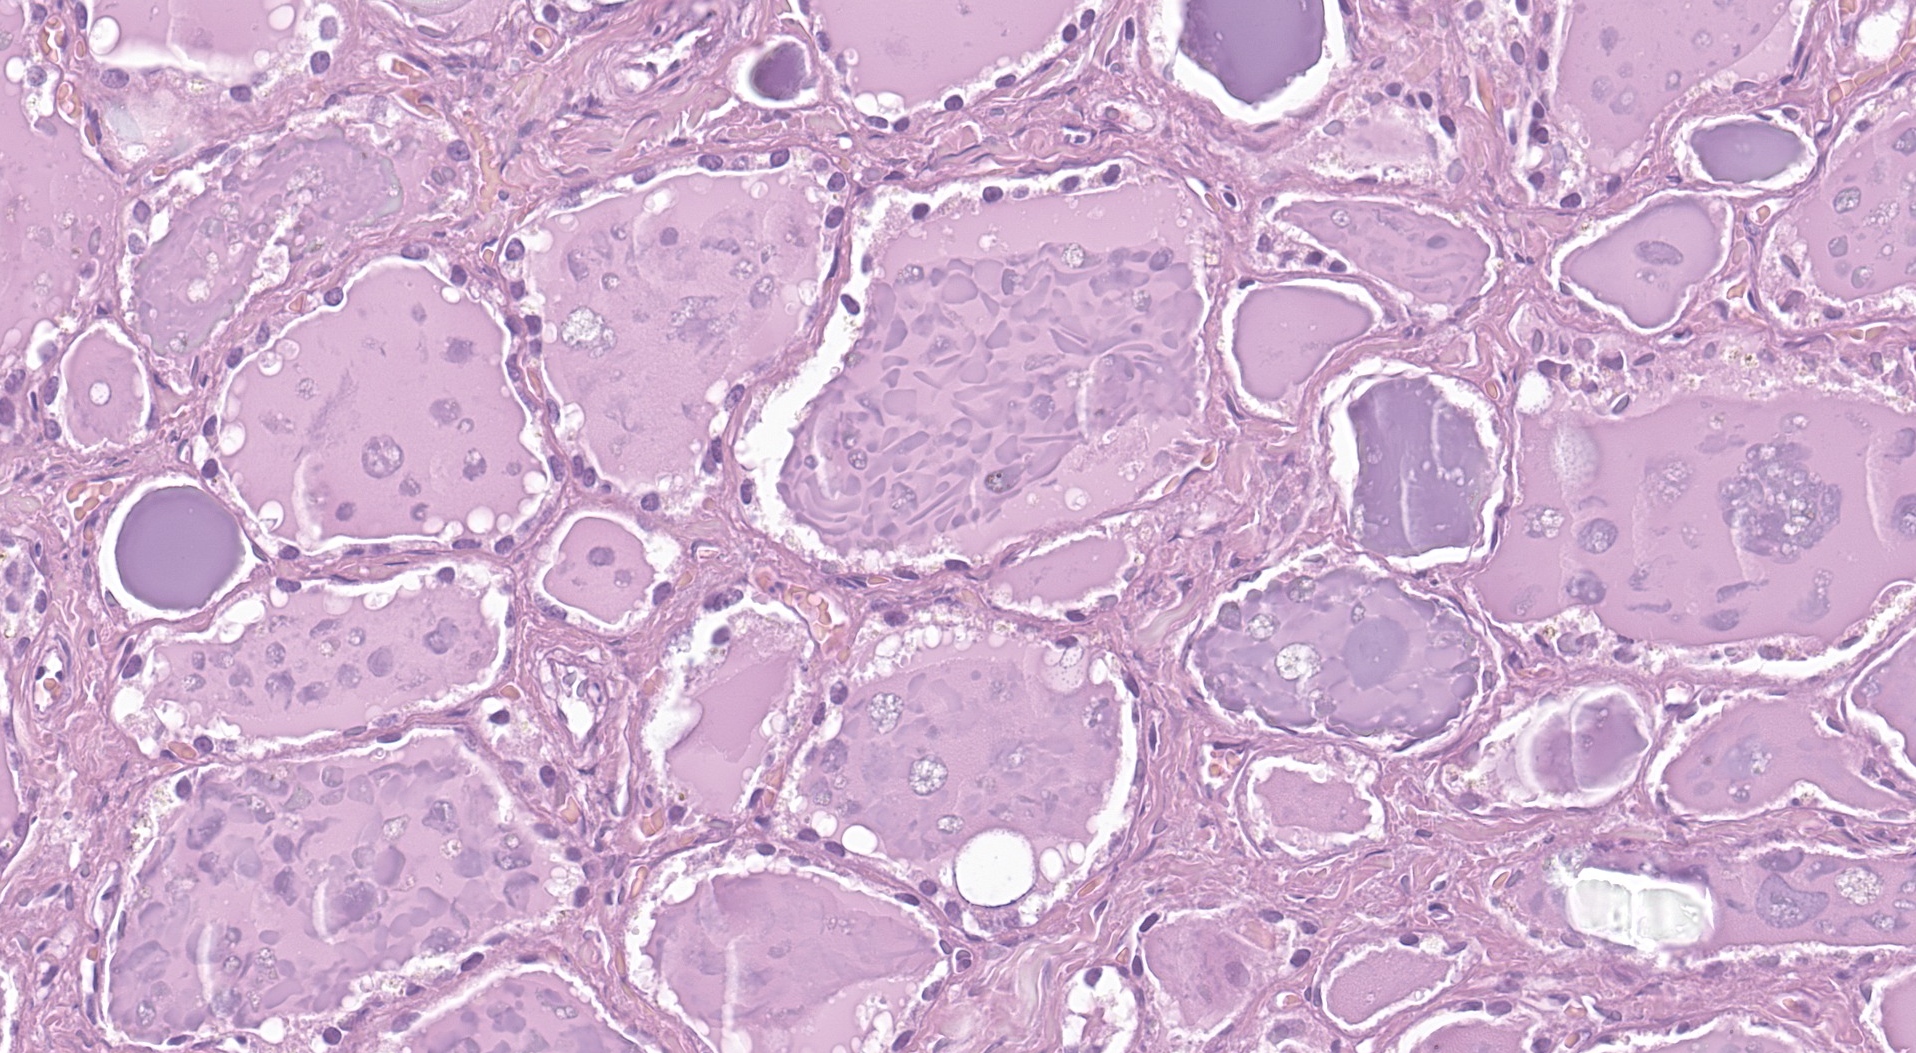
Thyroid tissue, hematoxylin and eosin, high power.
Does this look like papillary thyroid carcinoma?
No. There are no features of papillary thyroid carcinoma.